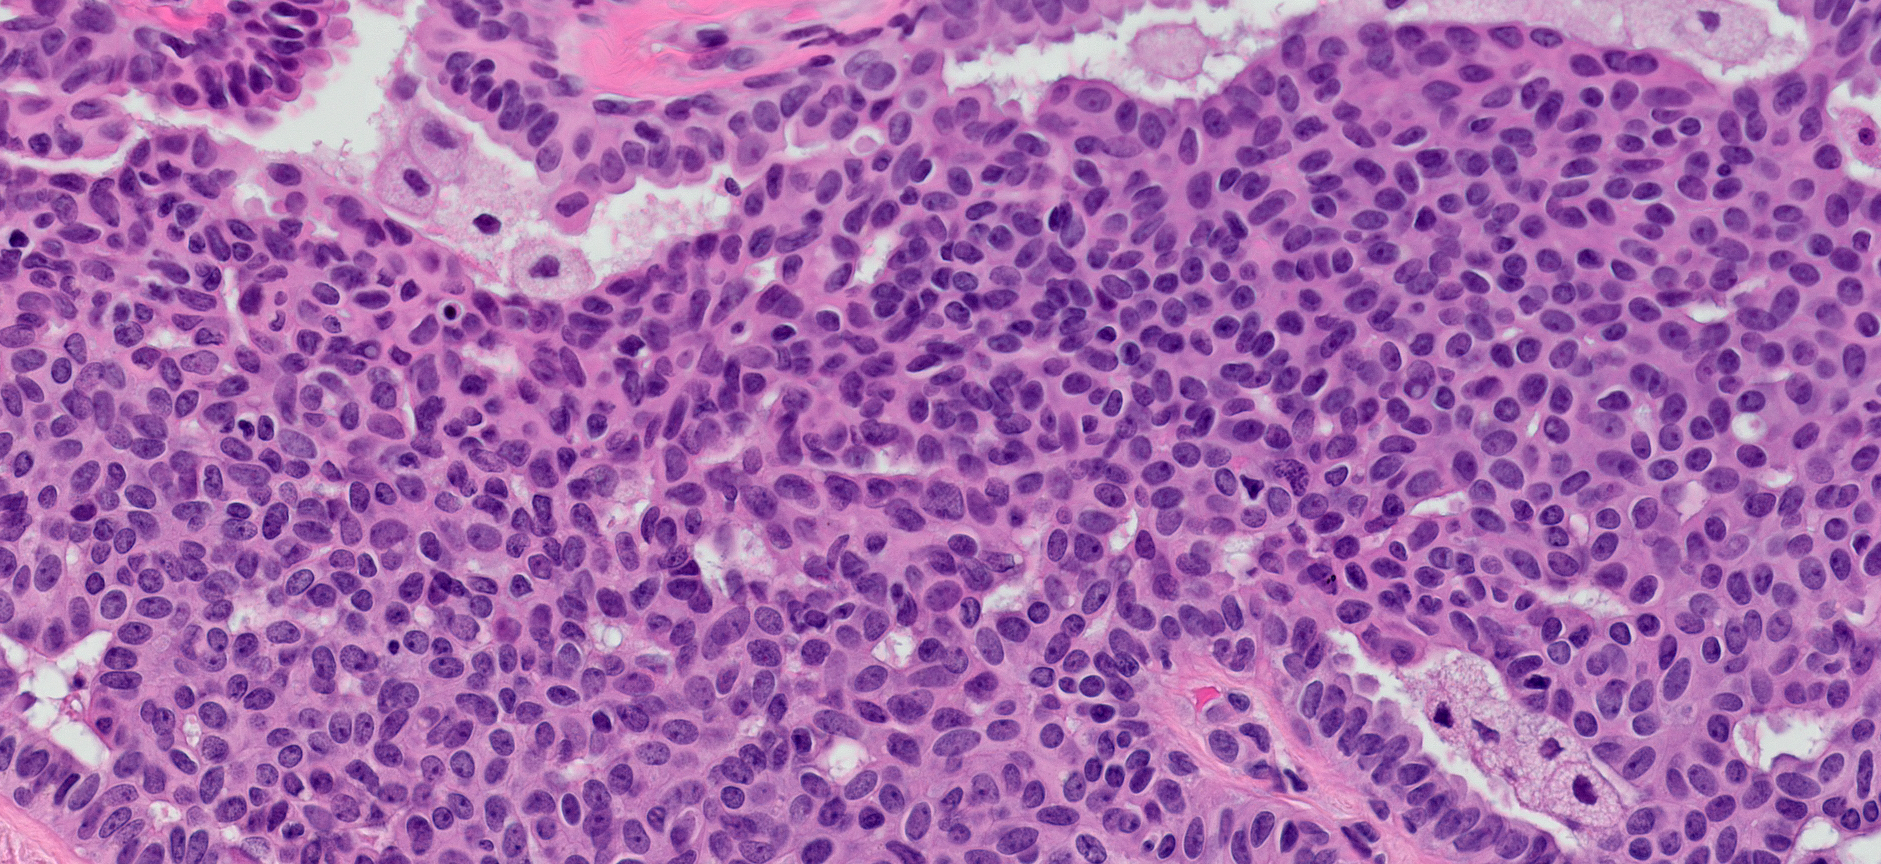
Histology of a breast duct lesion.
Ducts shown: usual ductal hyperplasia (UDH).